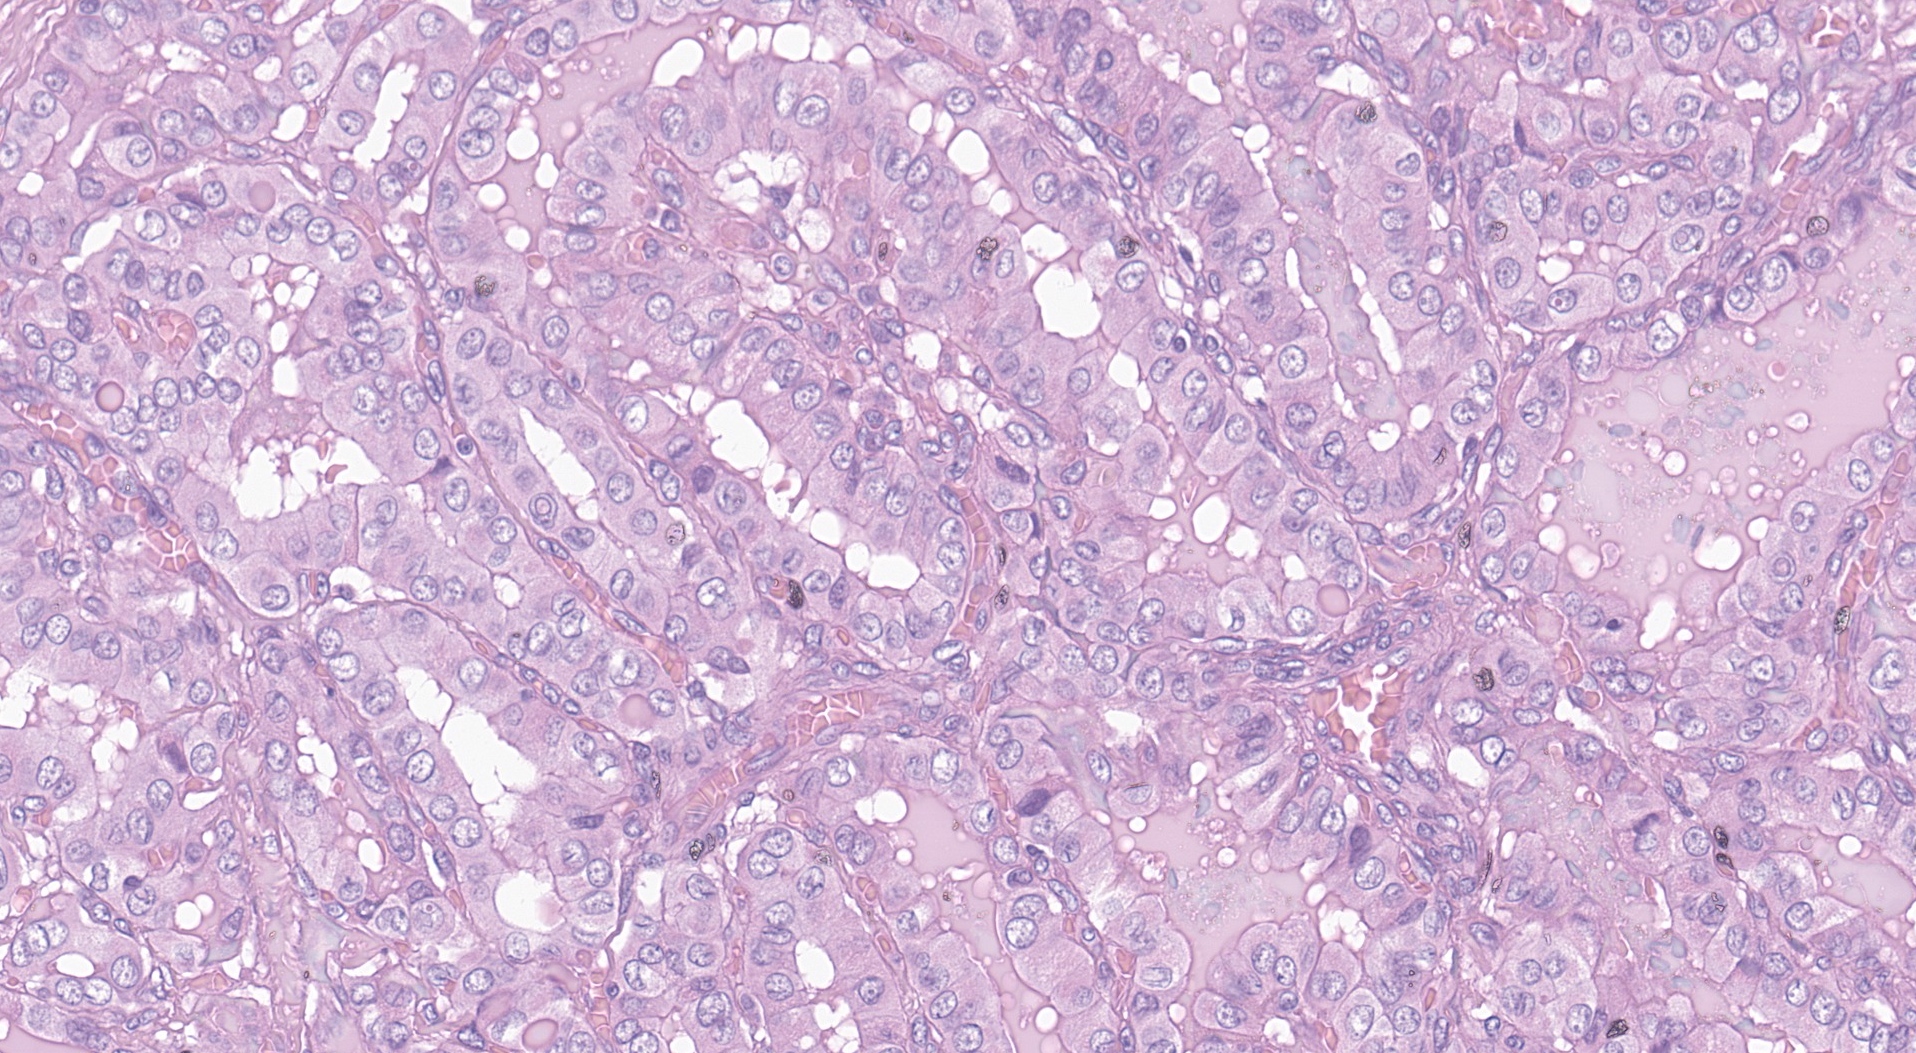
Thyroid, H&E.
The tissue shows features of papillary thyroid carcinoma.